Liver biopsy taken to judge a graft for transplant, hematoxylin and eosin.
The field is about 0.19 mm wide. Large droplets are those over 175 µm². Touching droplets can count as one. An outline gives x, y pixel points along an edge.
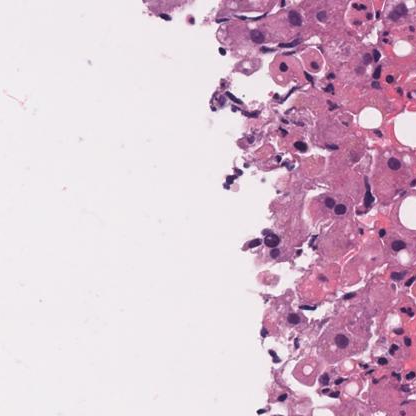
Fat droplets take up about 4% of the tissue in this field, only small droplets, about 15 in all.